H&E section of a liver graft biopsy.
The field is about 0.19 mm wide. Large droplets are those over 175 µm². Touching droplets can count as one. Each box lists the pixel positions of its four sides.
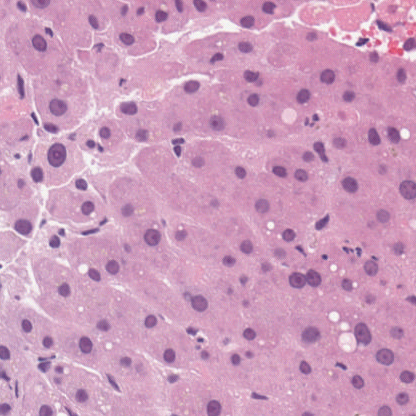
Fat droplets take up about 0.6% of the tissue in this field, only small droplets, about 25 in all.